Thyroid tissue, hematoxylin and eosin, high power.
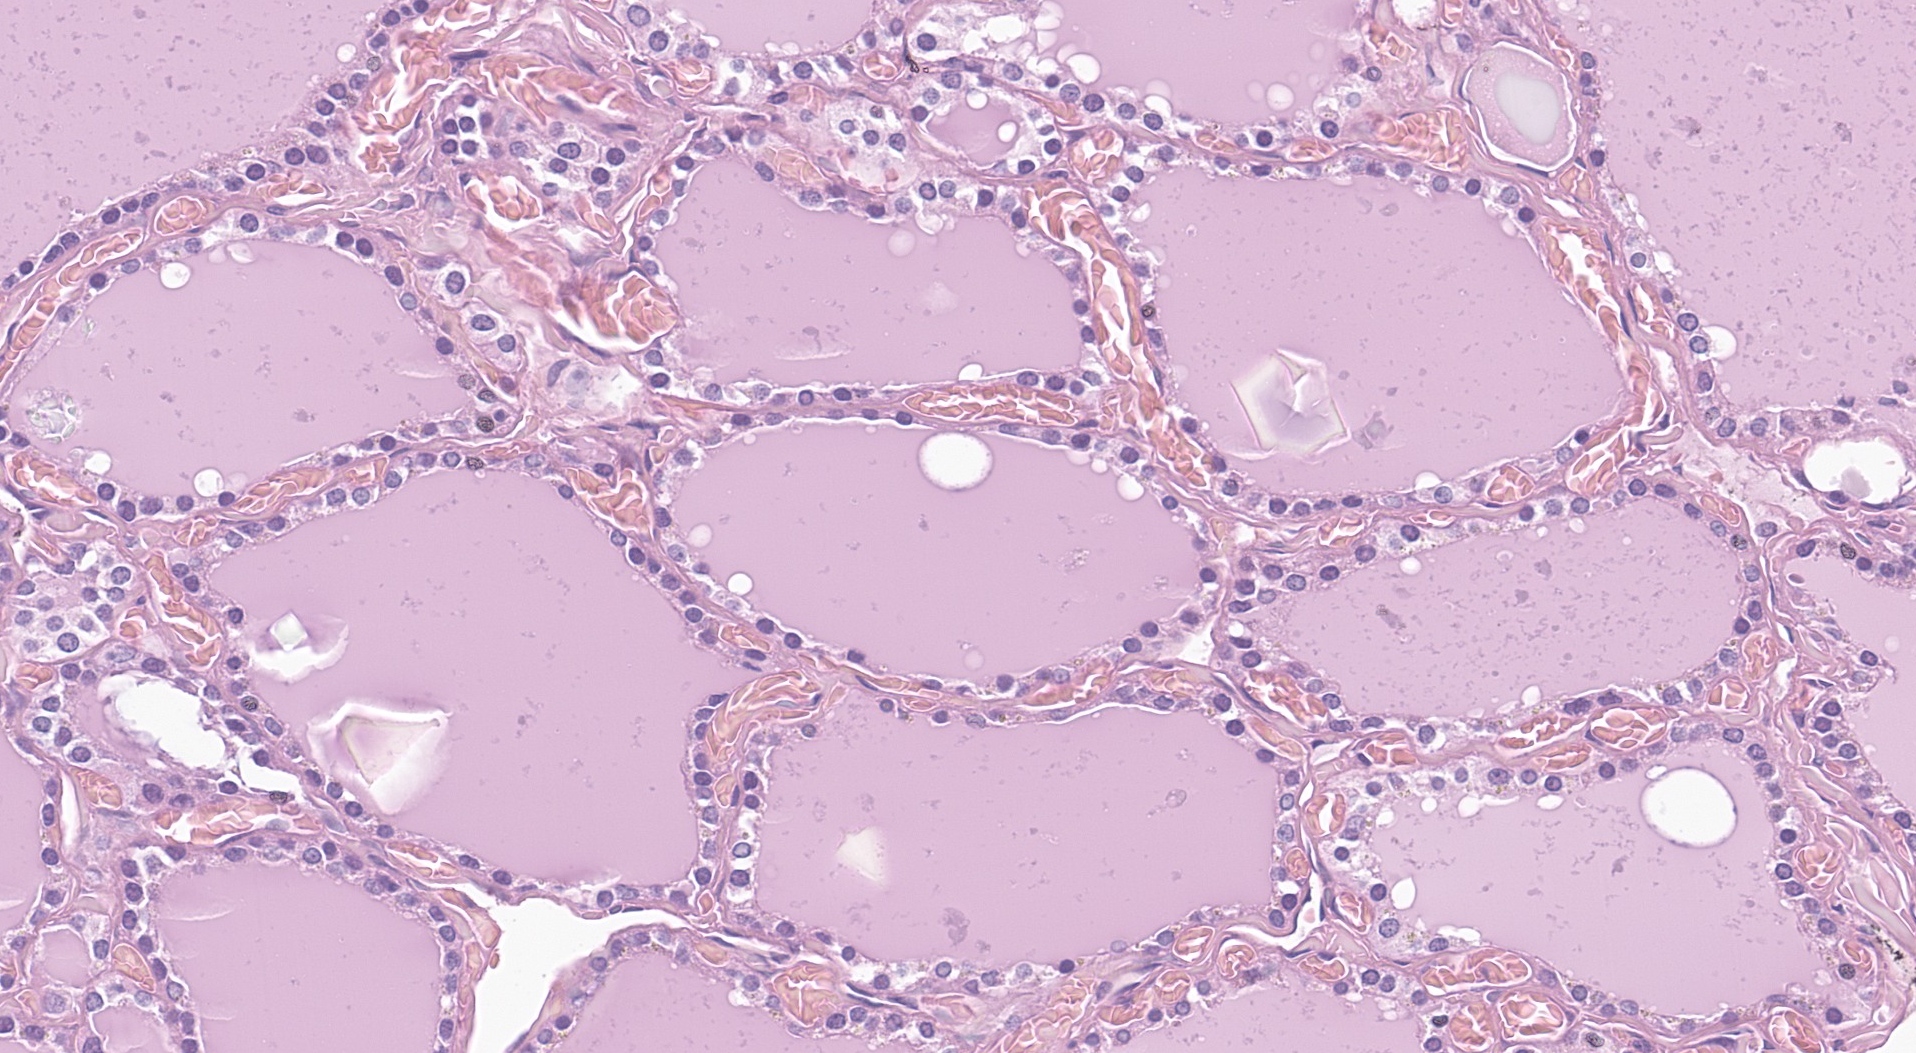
Microscopy: no features of papillary thyroid carcinoma.